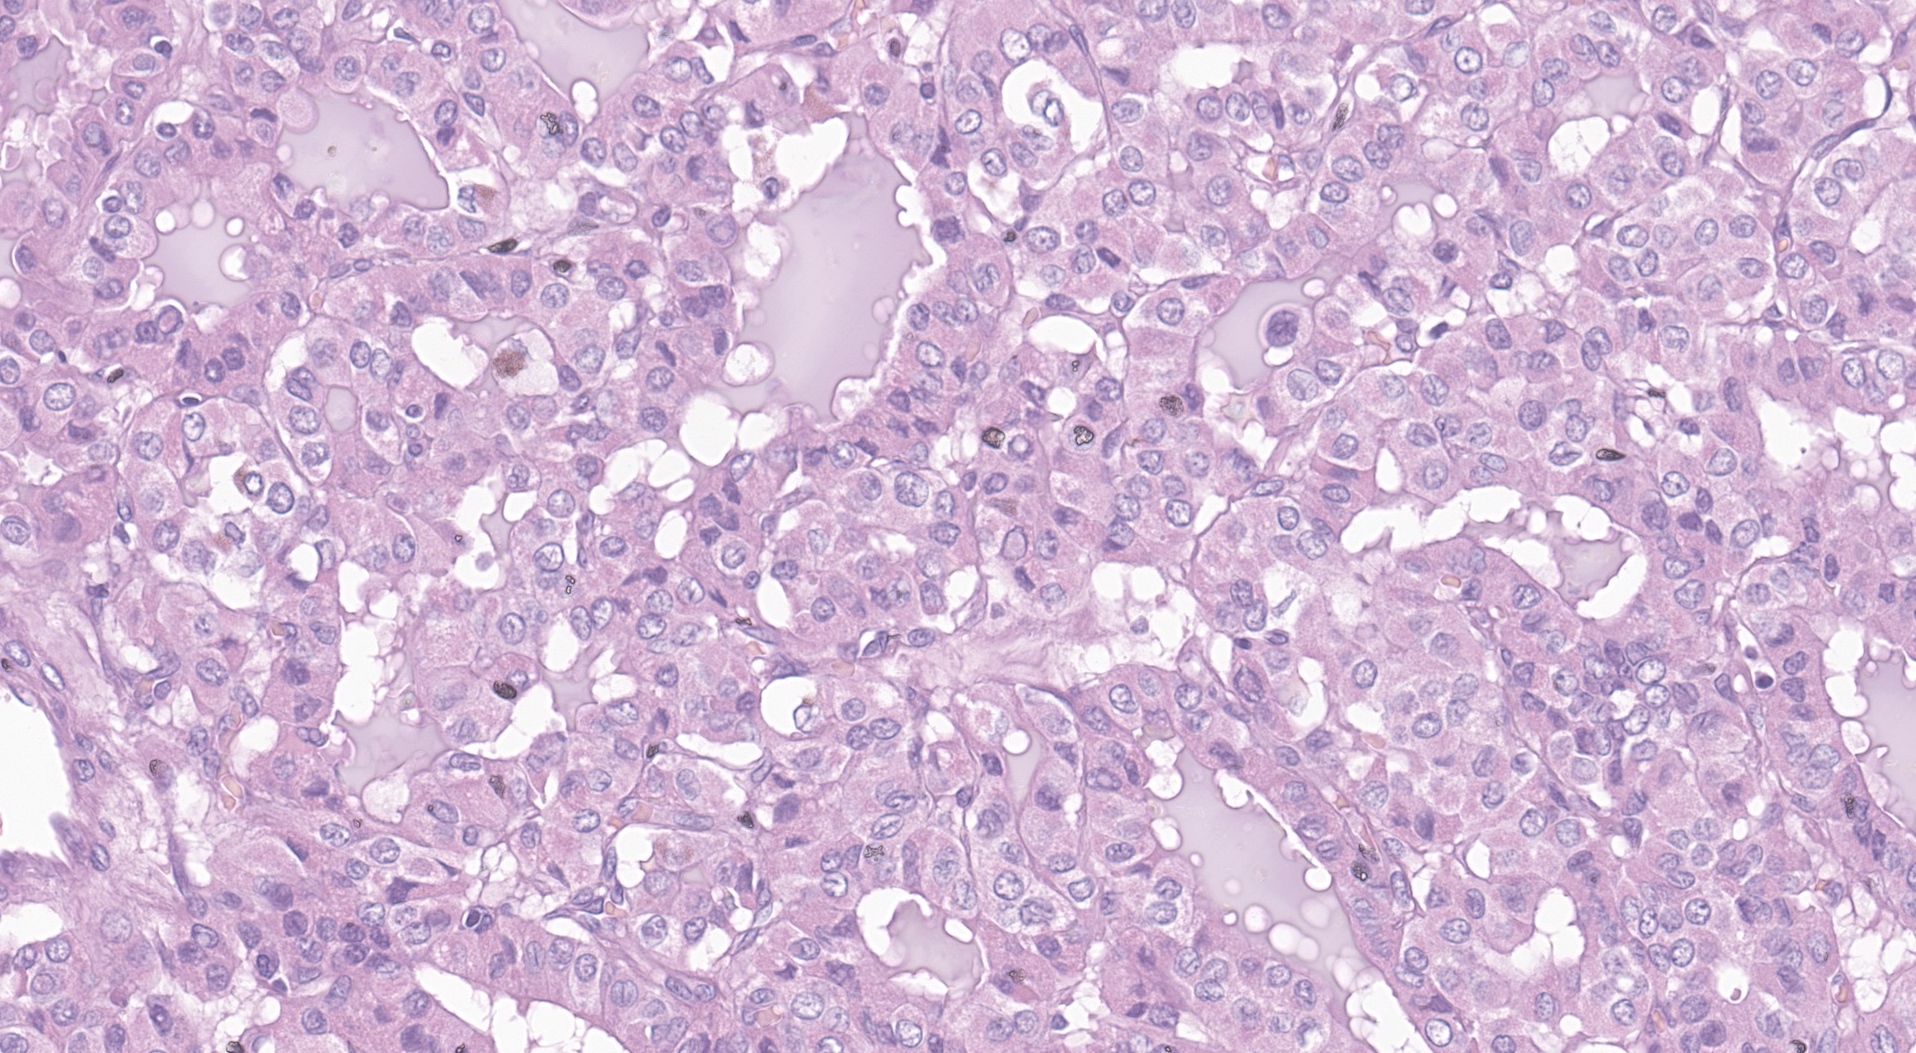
H&E section of a thyroid gland.
Microscopy: consistent with papillary carcinoma.